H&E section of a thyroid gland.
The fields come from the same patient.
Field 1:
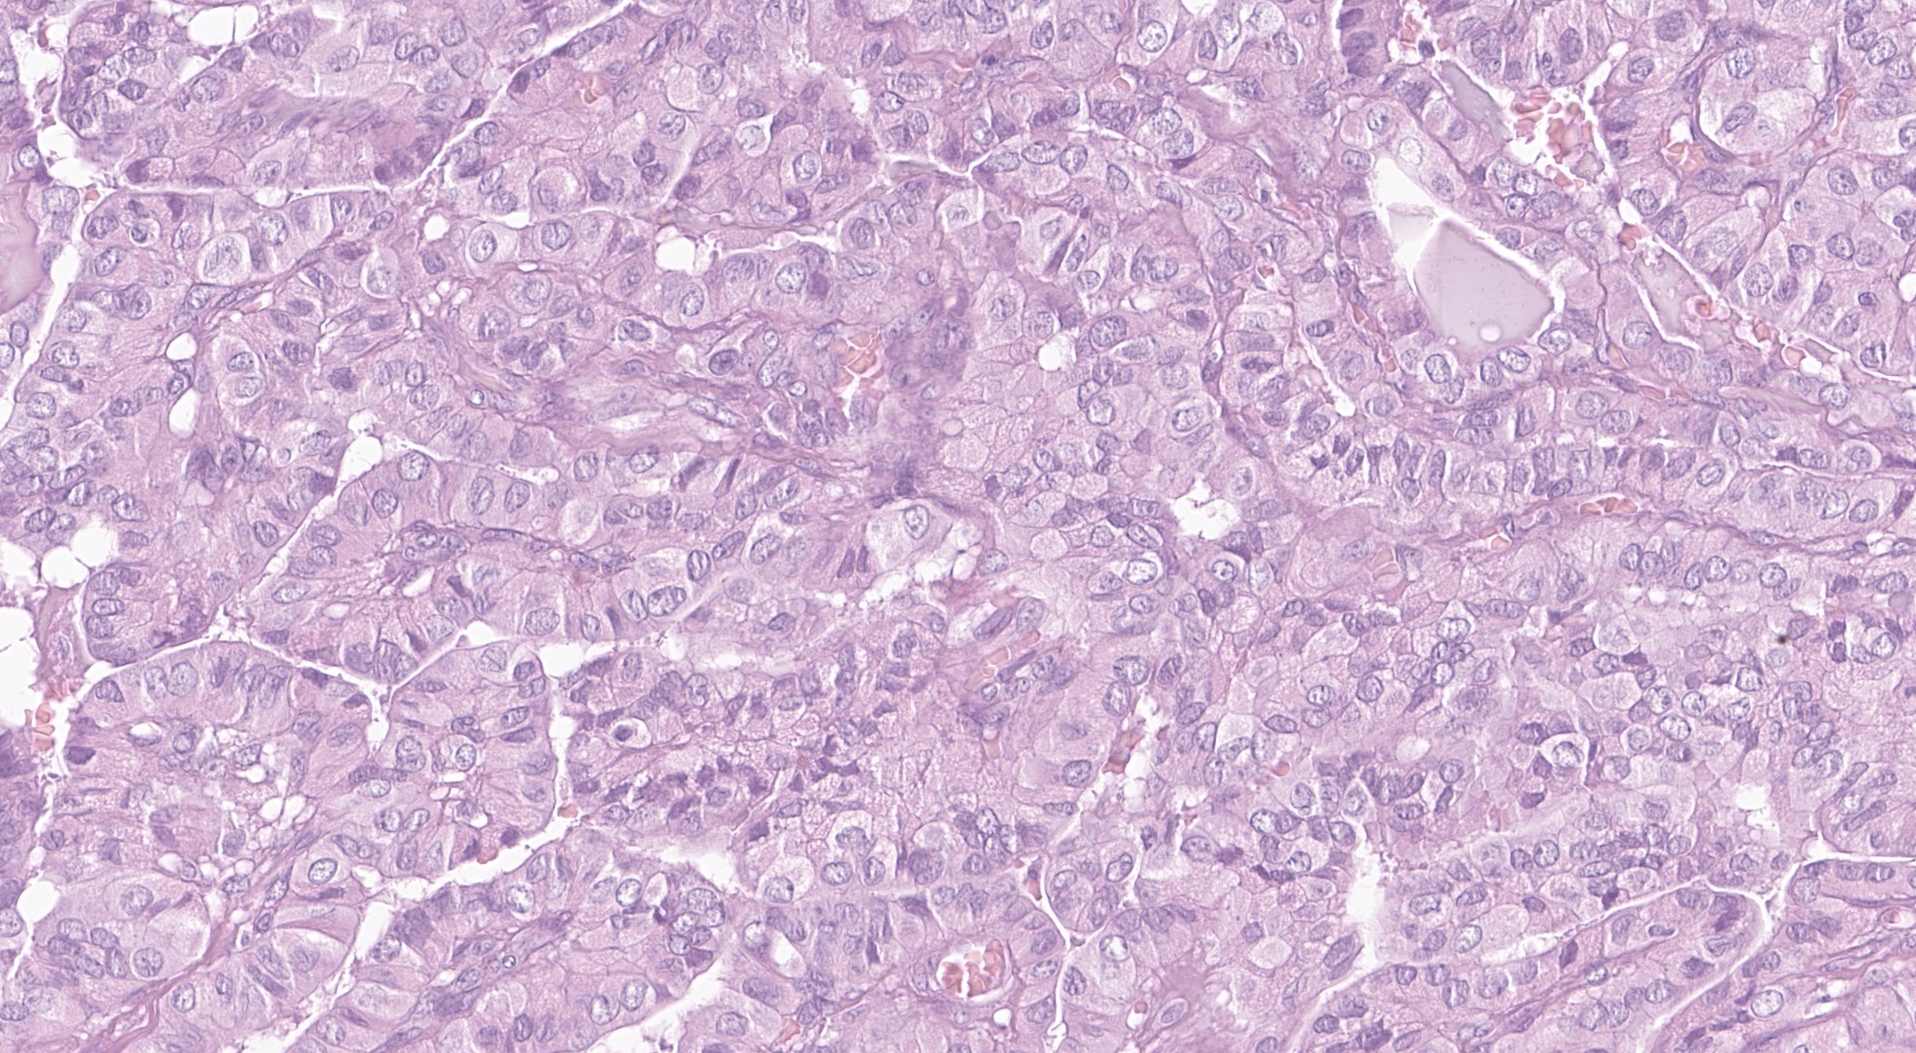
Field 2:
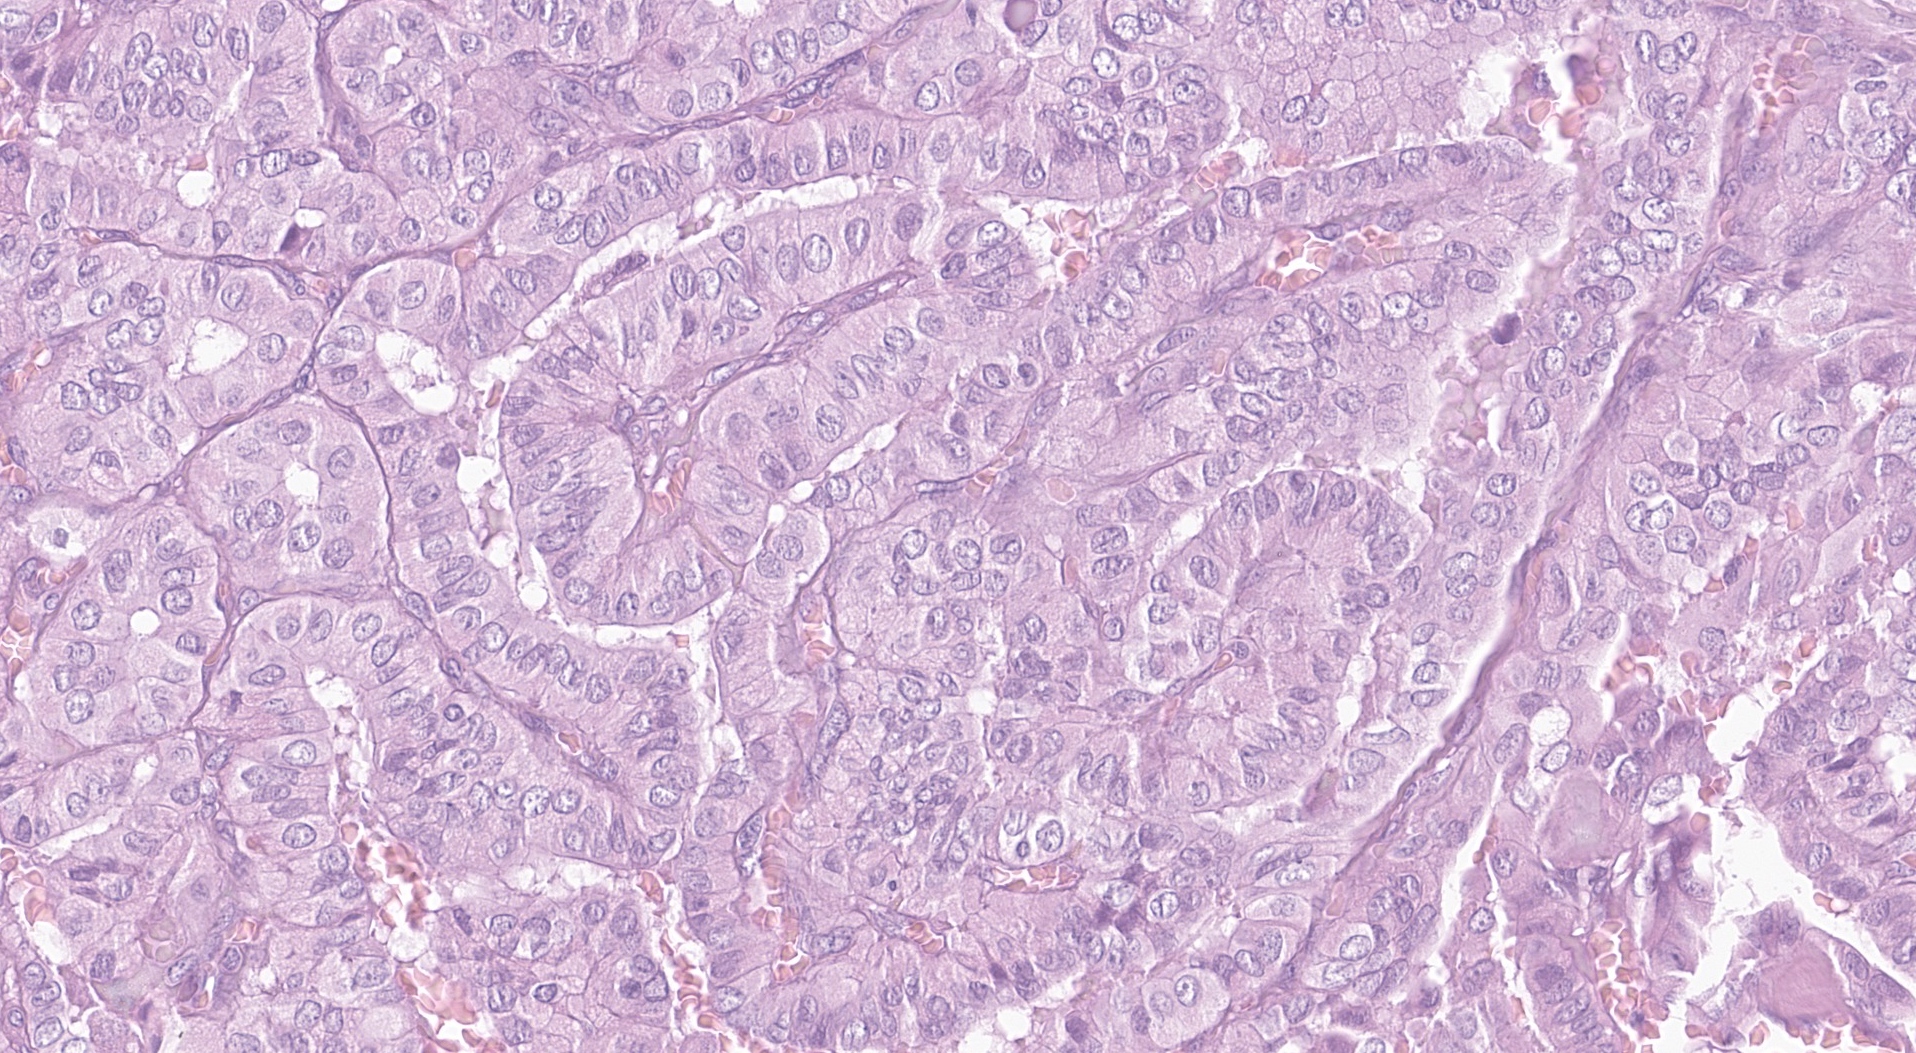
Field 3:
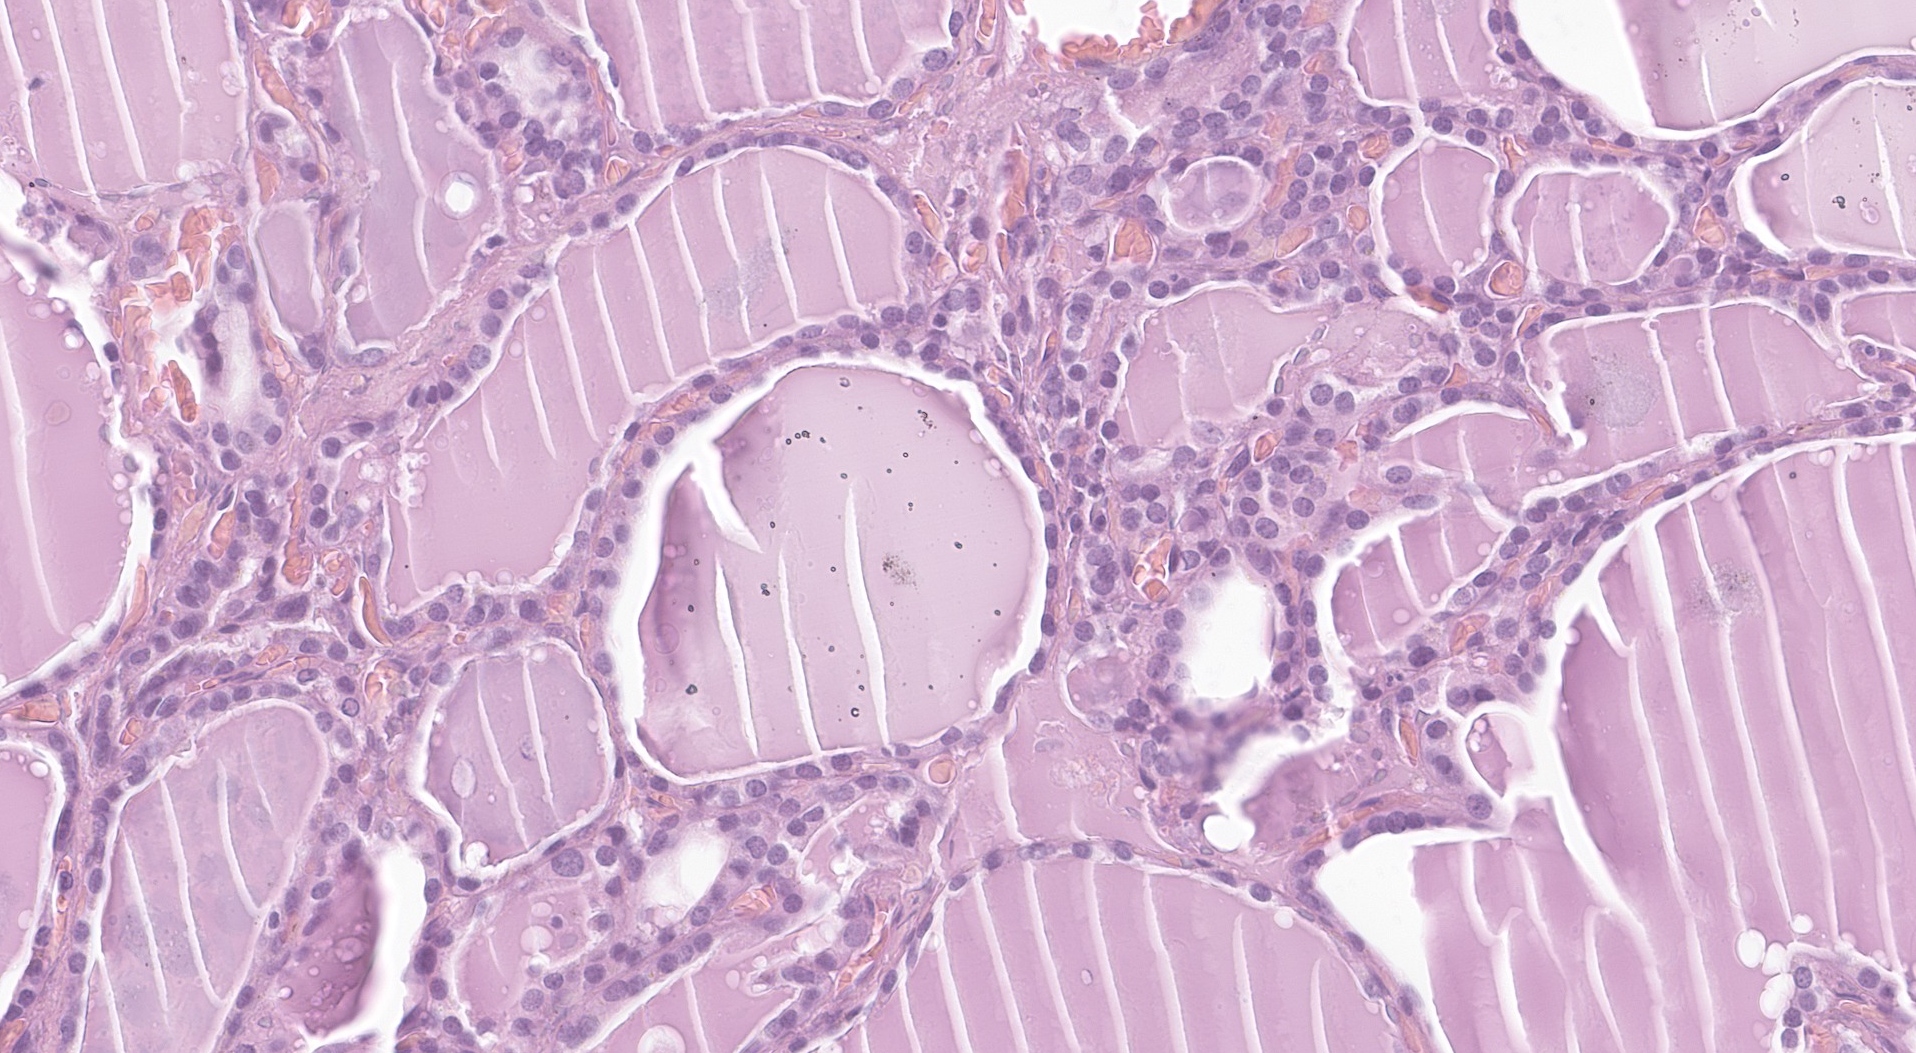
Field 1: features of papillary thyroid carcinoma.
Field 2: features of papillary thyroid carcinoma.
Field 3: no features of papillary thyroid carcinoma.